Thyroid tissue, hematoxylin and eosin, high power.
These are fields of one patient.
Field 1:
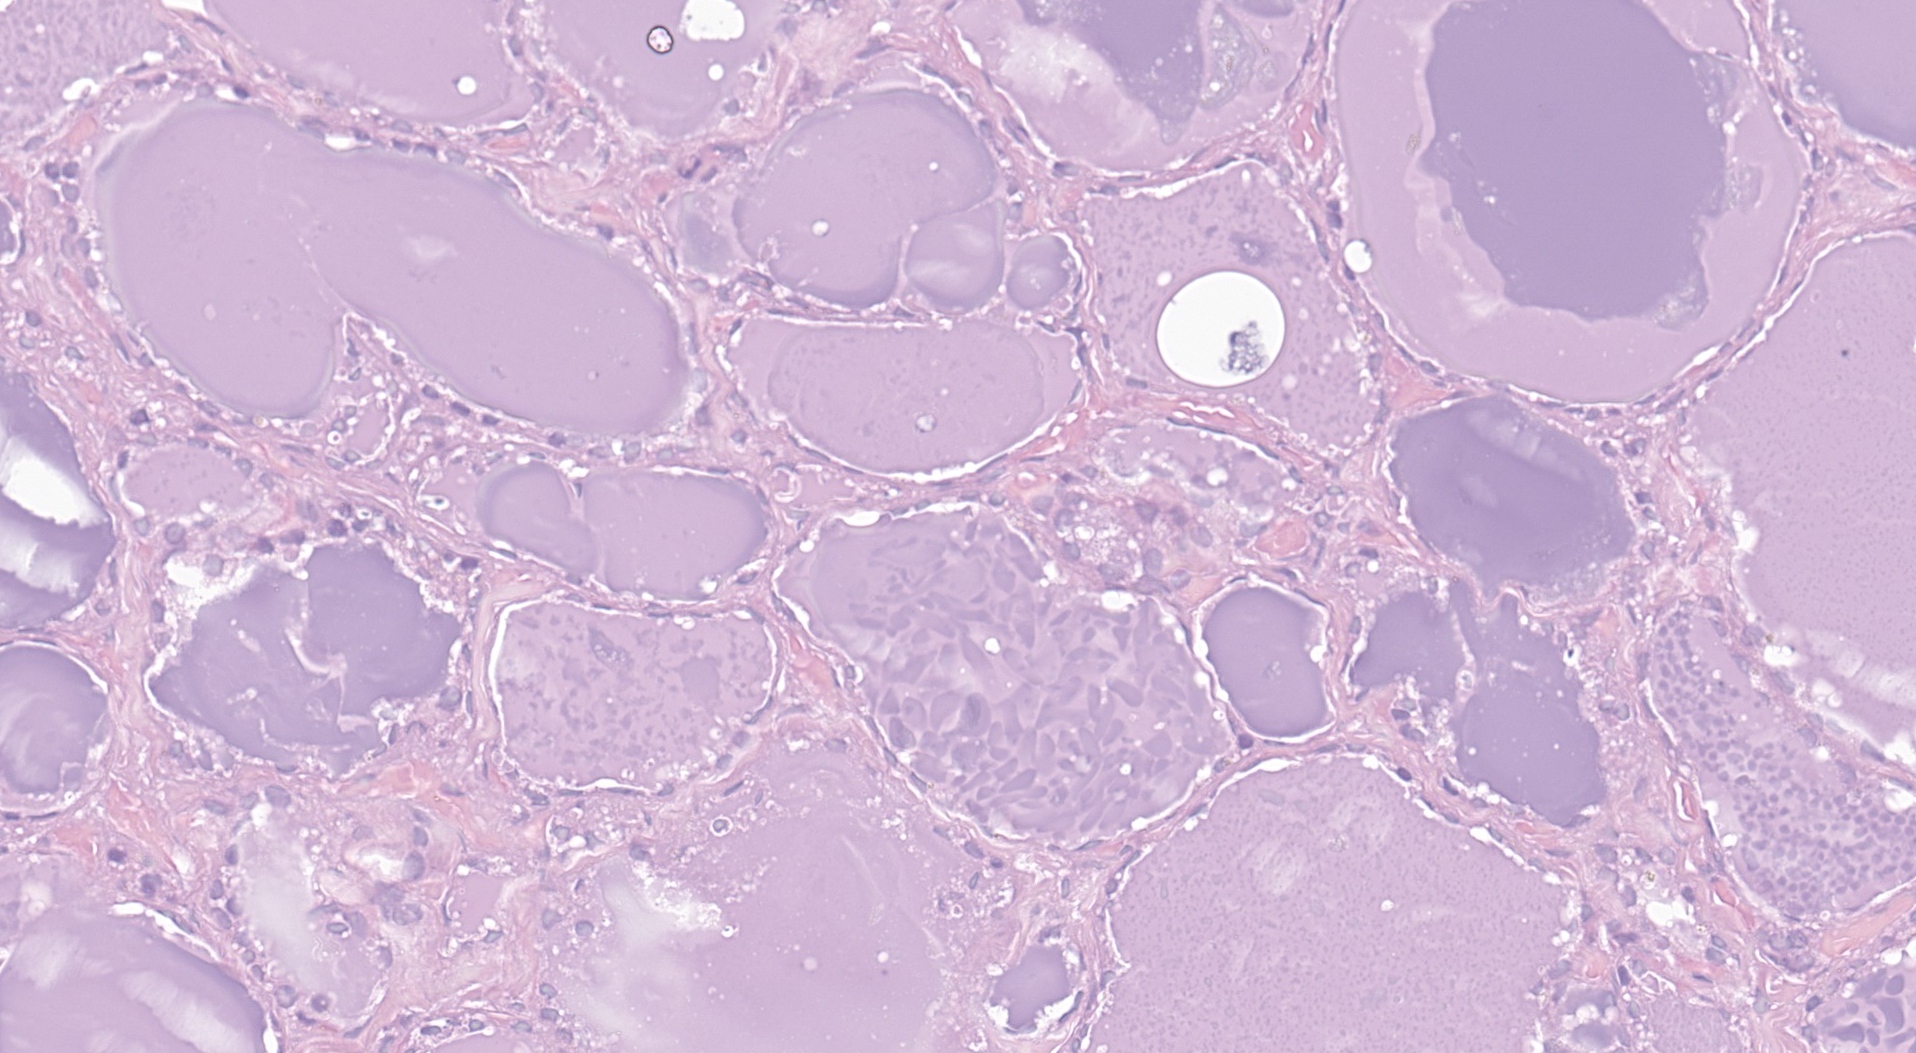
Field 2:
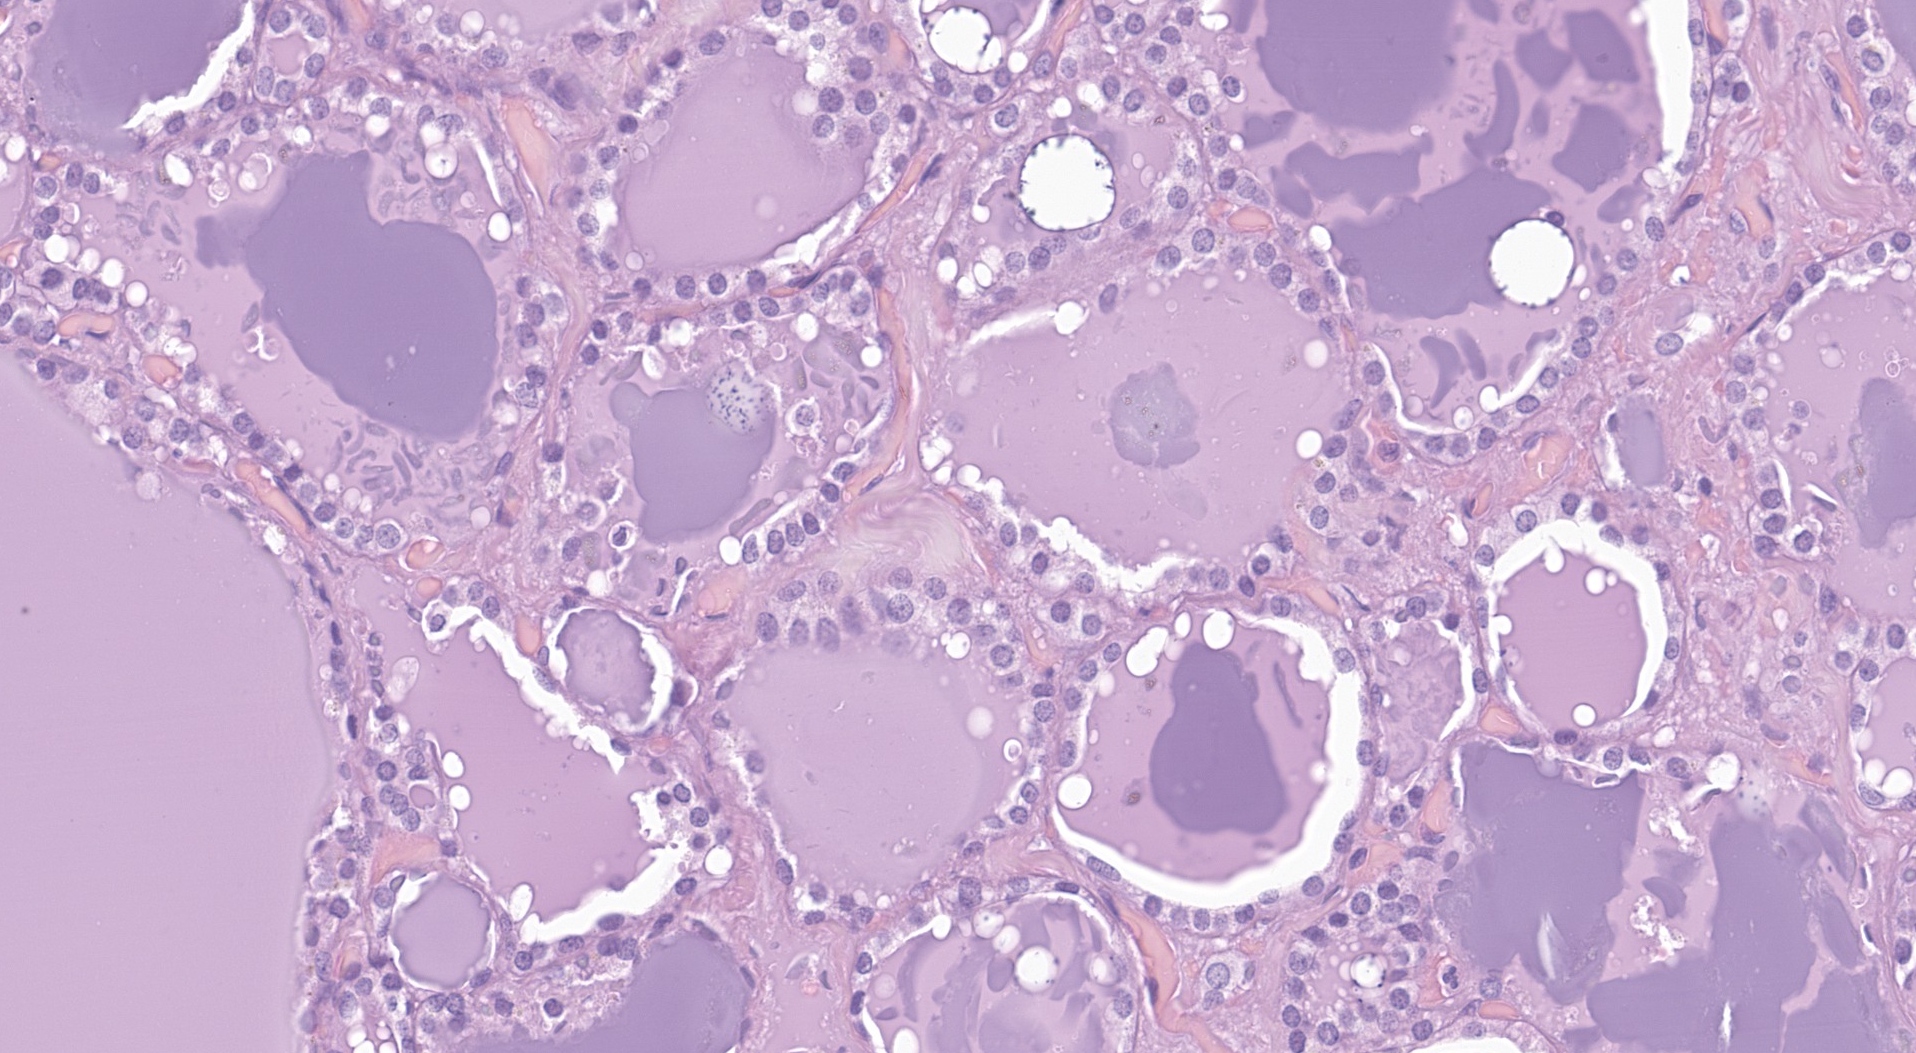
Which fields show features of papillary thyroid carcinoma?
None of them.